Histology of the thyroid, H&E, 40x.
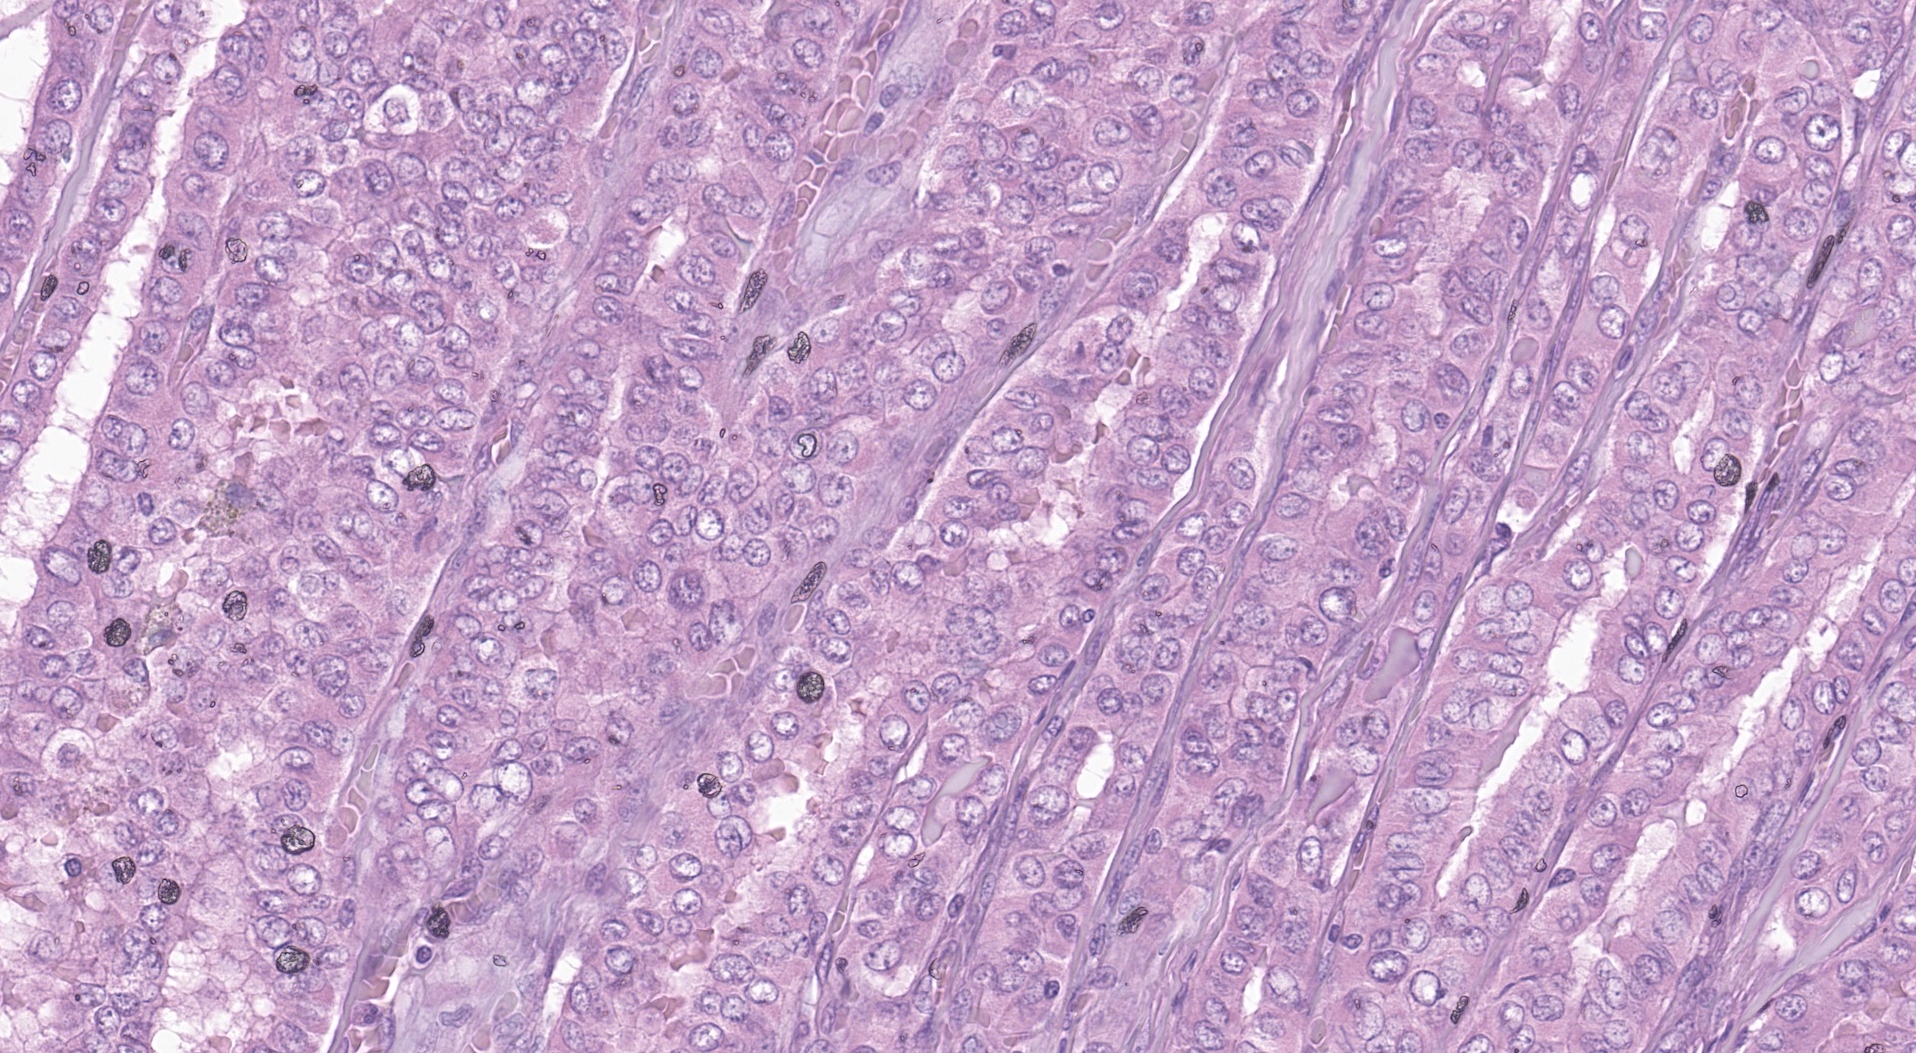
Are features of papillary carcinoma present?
Yes. The tissue shows features of papillary thyroid carcinoma.